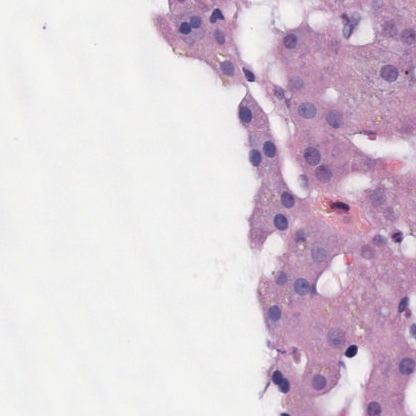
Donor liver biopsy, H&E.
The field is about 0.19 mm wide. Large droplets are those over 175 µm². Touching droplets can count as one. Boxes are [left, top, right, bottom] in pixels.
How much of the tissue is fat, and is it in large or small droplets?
Under 0.5%.
Only small droplets, 2 in all.